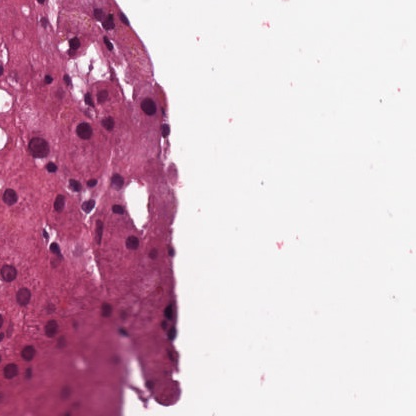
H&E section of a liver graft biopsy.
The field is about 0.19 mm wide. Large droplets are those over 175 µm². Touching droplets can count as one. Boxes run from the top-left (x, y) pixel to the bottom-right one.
Fat droplets take up about 0.8% of the tissue in this field, only small droplets, 7 in all.